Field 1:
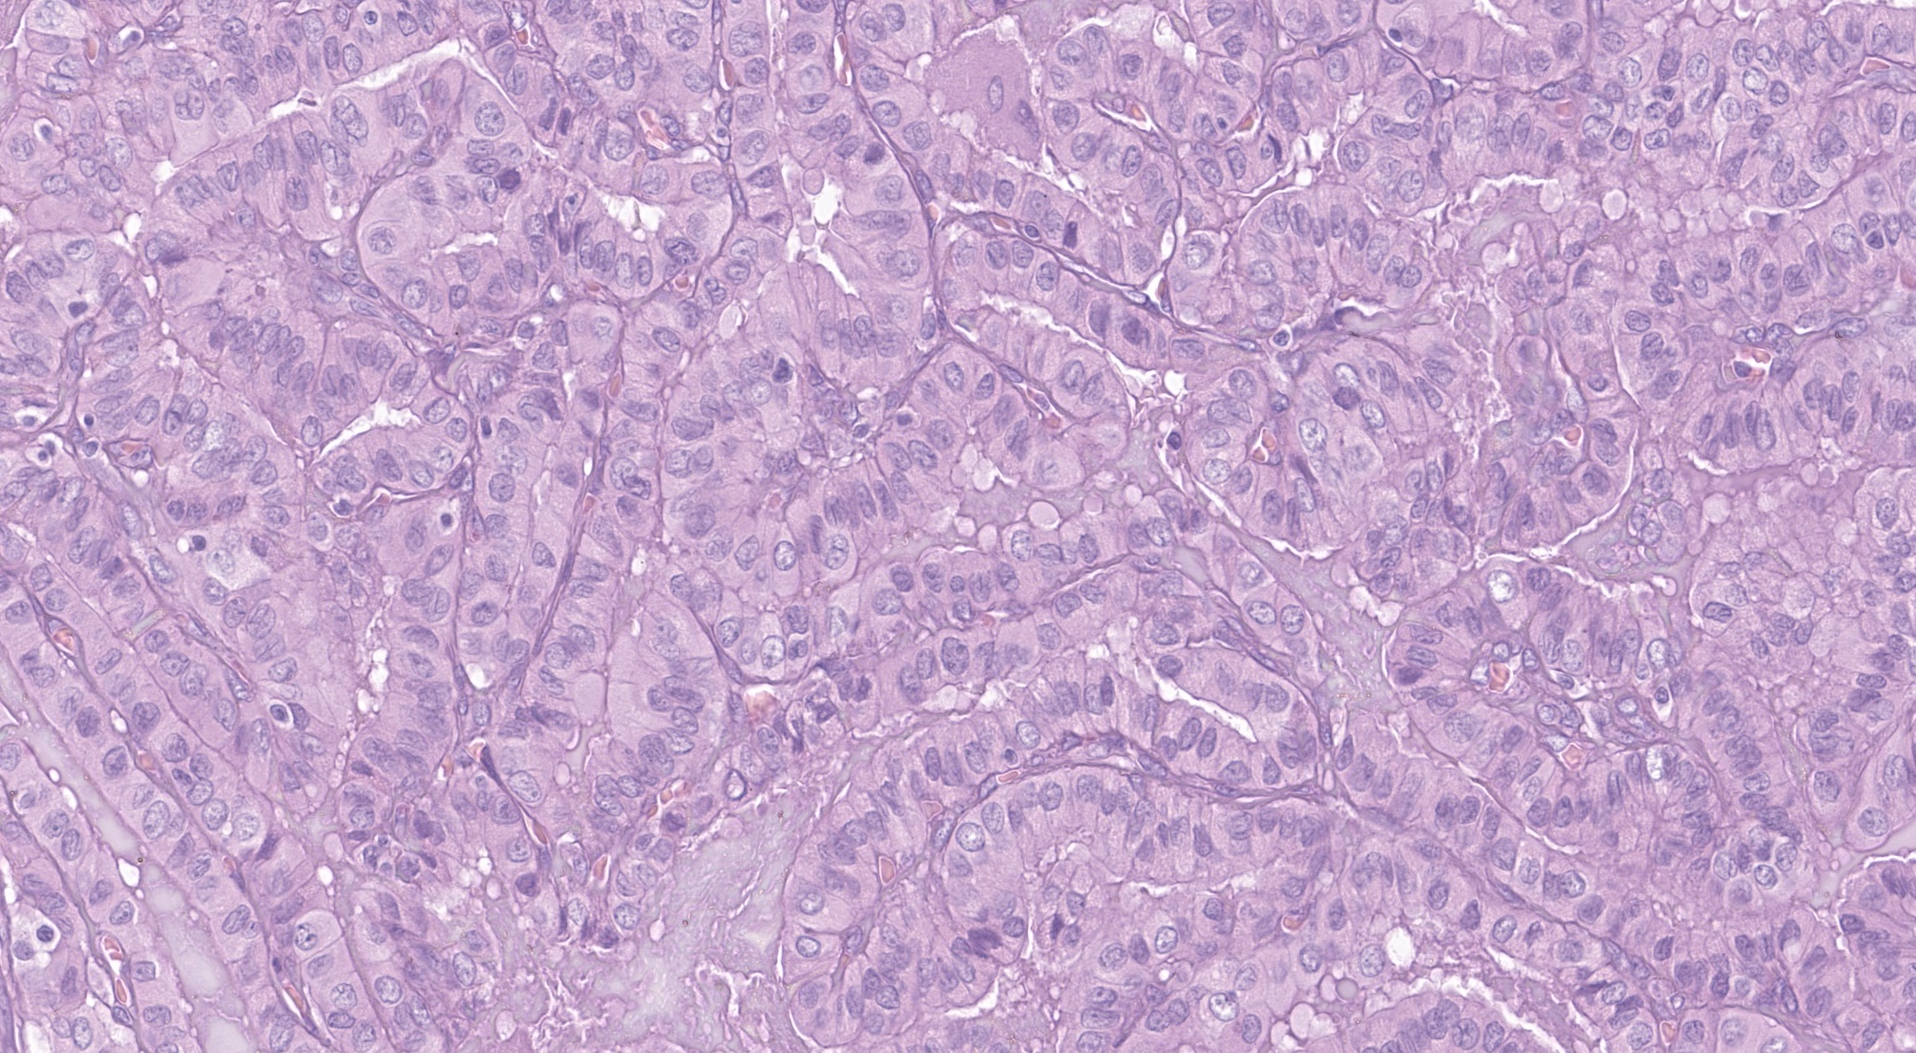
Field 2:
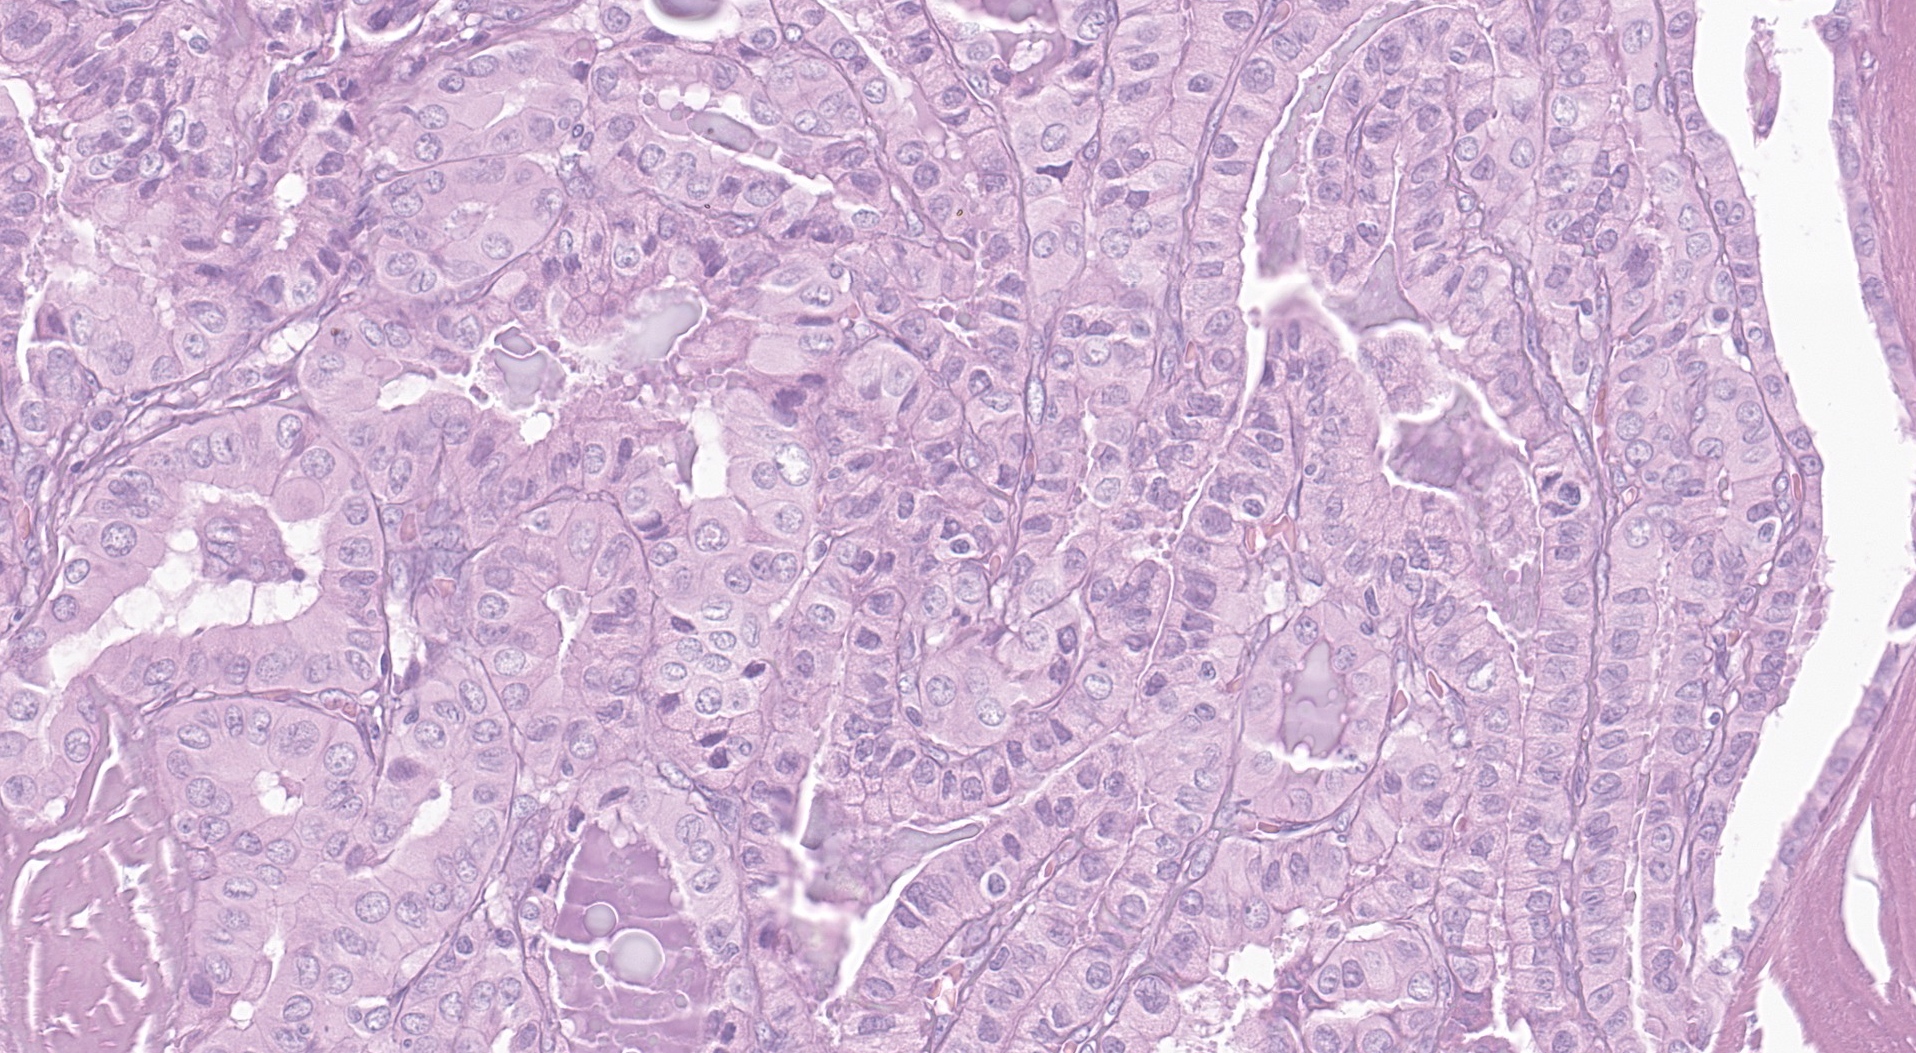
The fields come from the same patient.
Thyroid tissue, hematoxylin and eosin, high power.
Microscopy: features of papillary thyroid carcinoma (PTC).